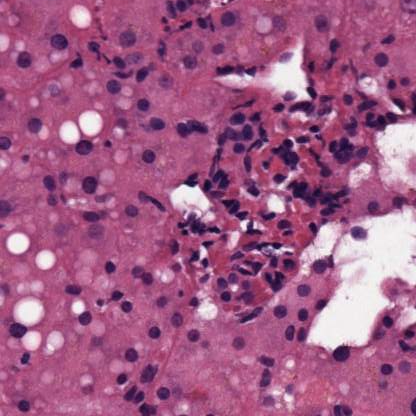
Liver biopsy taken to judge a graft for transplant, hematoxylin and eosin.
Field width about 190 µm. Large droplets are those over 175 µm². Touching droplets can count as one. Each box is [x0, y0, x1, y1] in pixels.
Steatosis: about 3% of the tissue area
Pattern: only small droplets
Droplets: about 50 small fat droplets